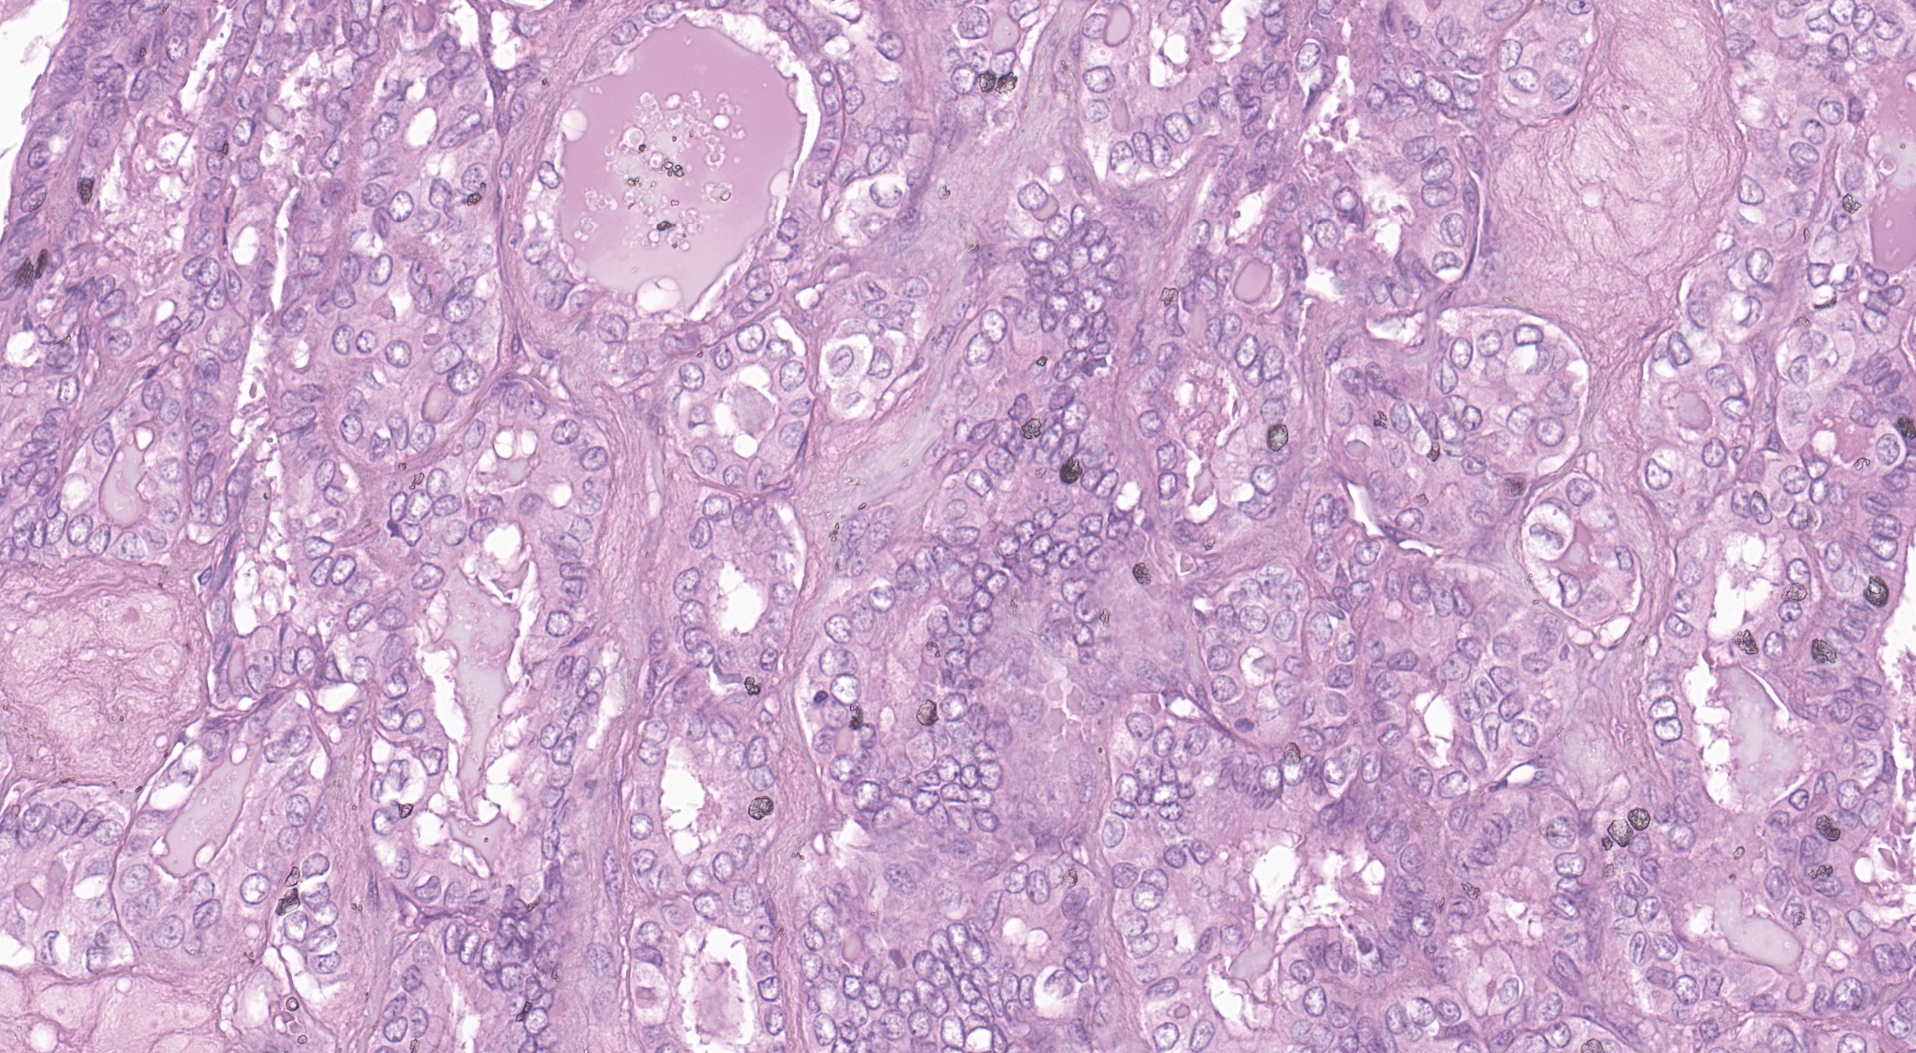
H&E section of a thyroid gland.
The findings are consistent with papillary carcinoma of the thyroid.